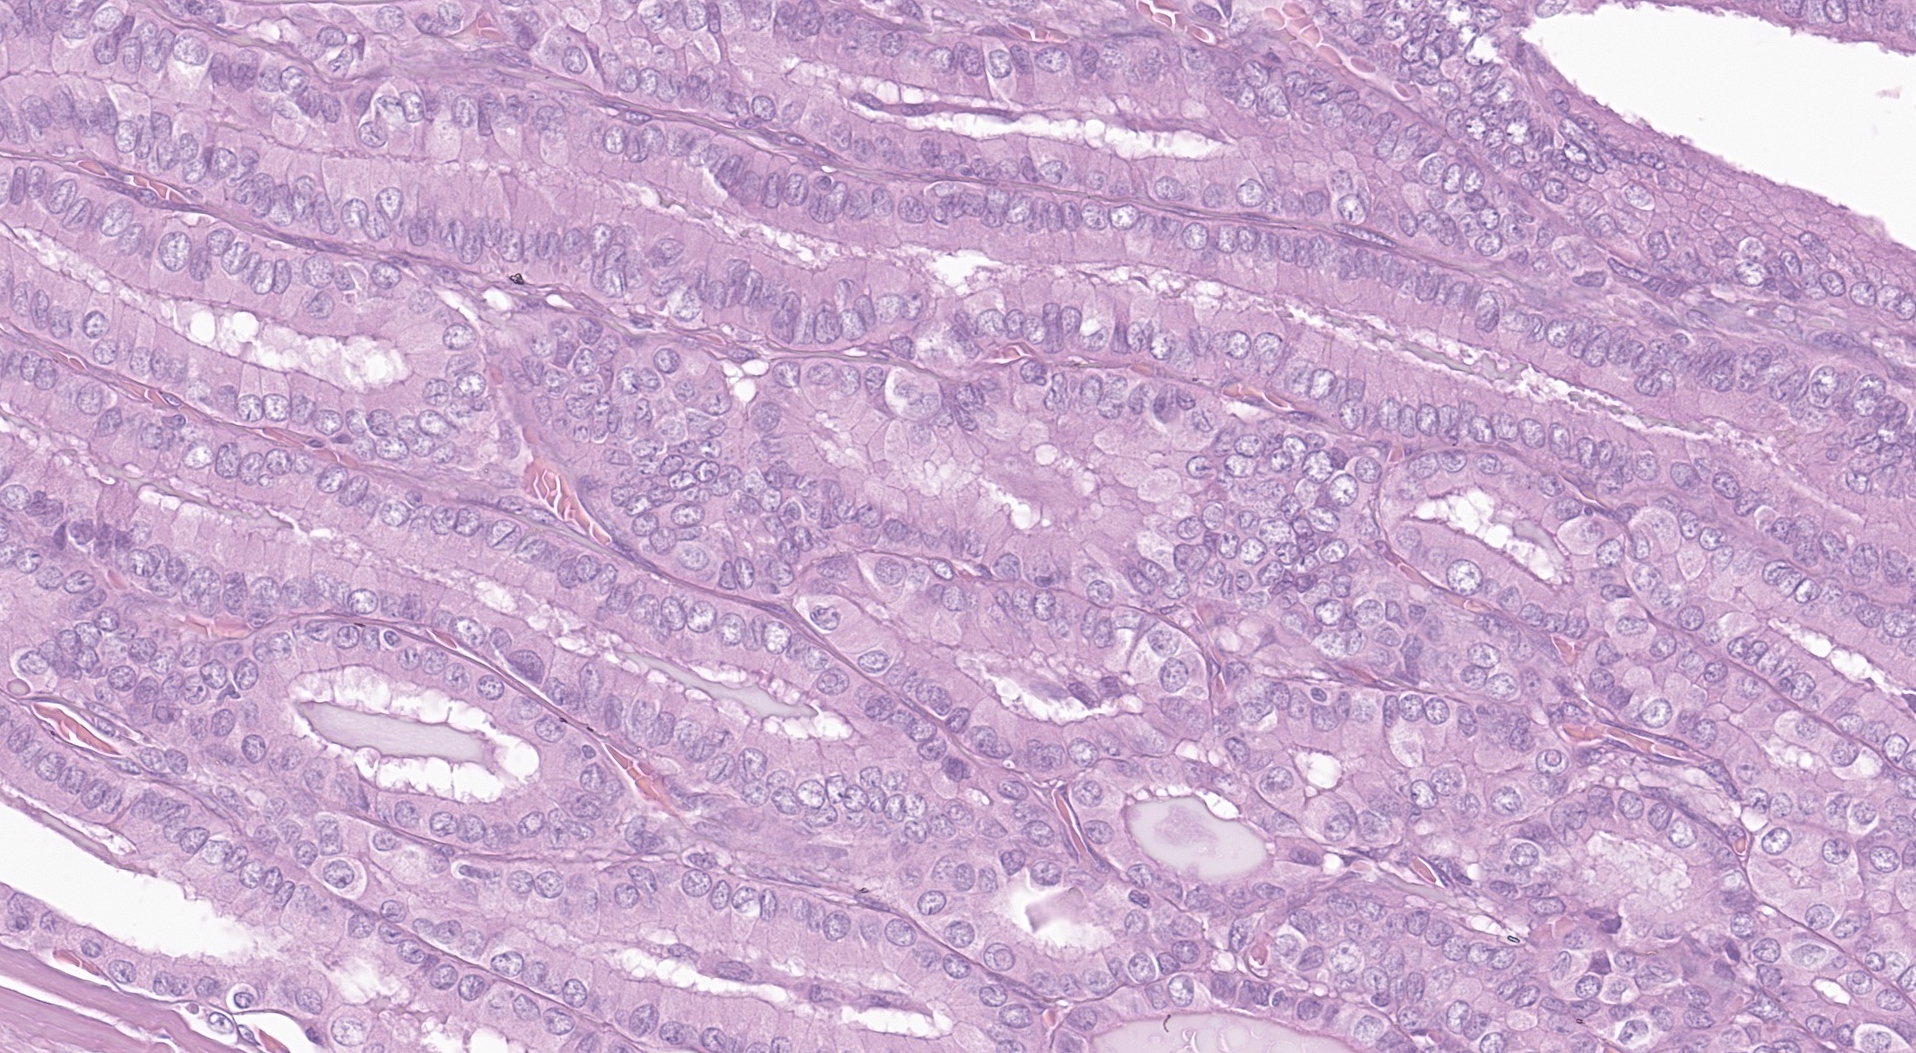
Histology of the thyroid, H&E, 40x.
The findings are consistent with papillary carcinoma of the thyroid.